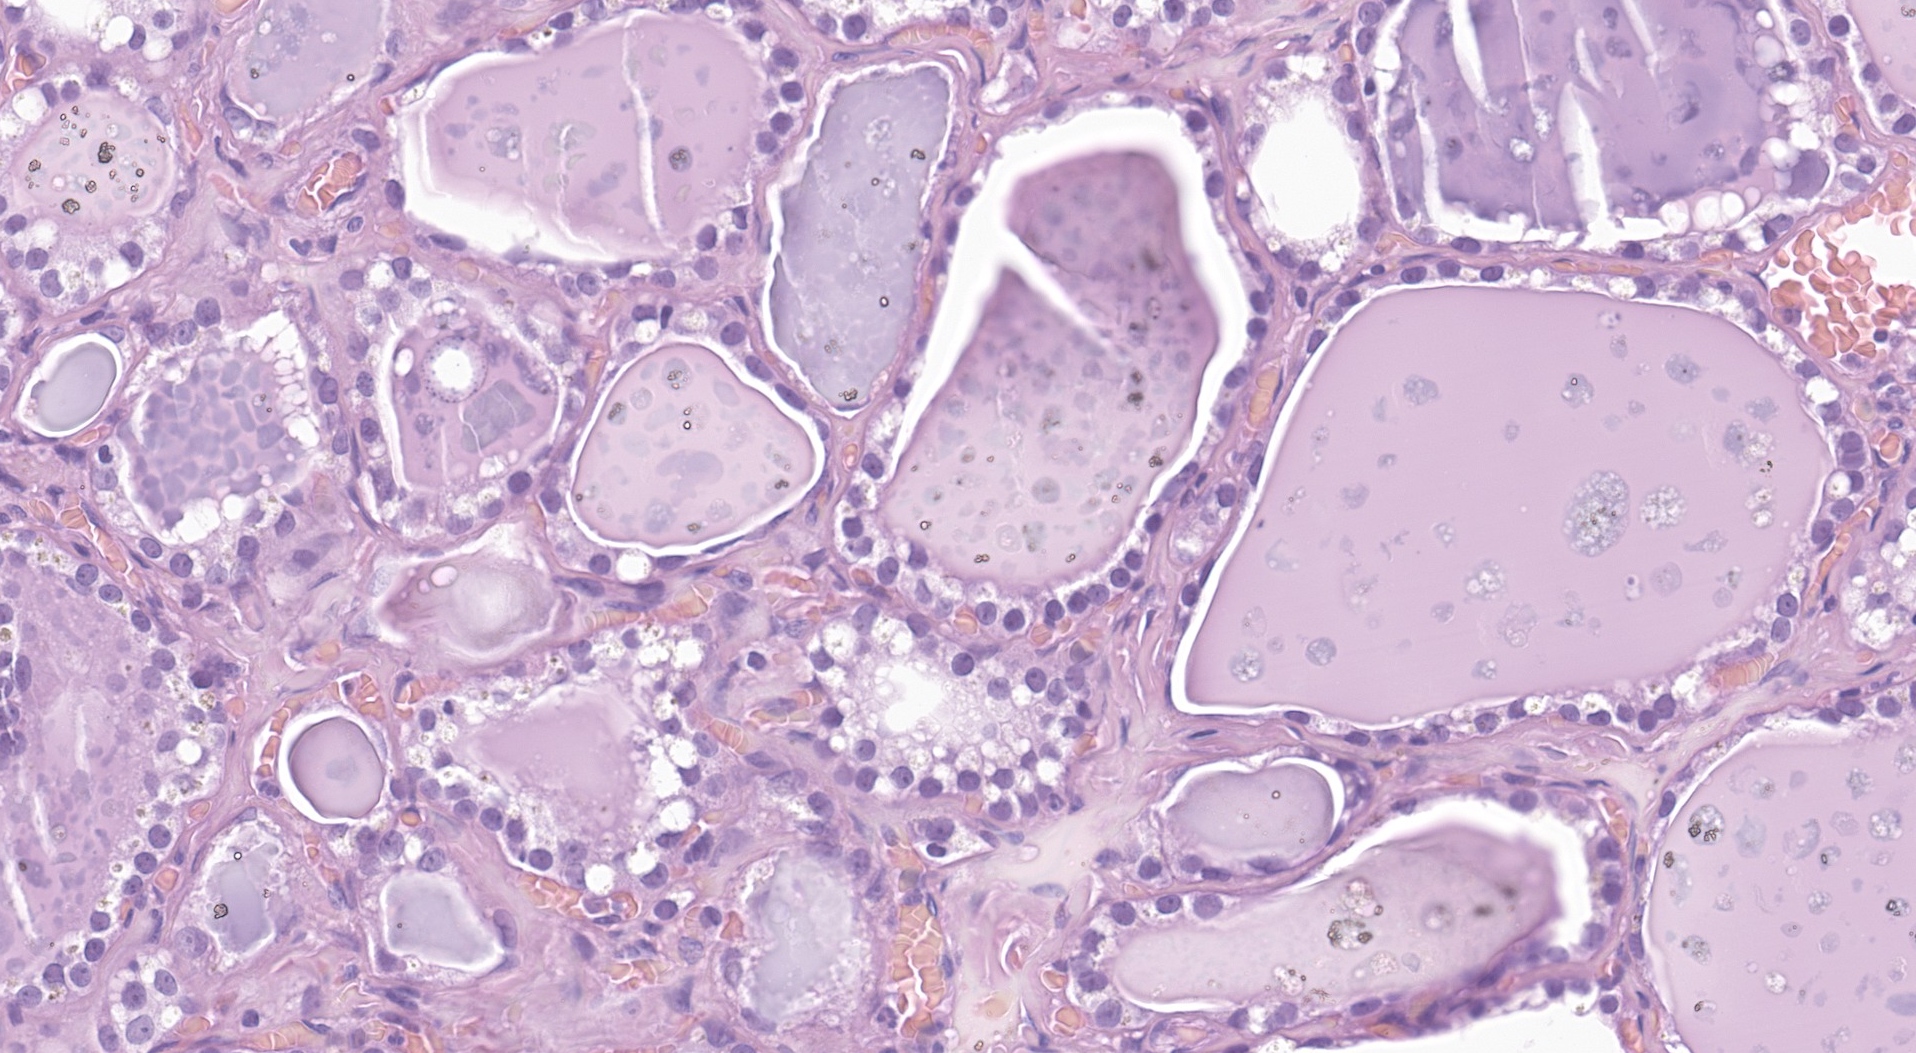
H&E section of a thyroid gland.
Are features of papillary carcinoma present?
No. There are no features of papillary thyroid carcinoma.